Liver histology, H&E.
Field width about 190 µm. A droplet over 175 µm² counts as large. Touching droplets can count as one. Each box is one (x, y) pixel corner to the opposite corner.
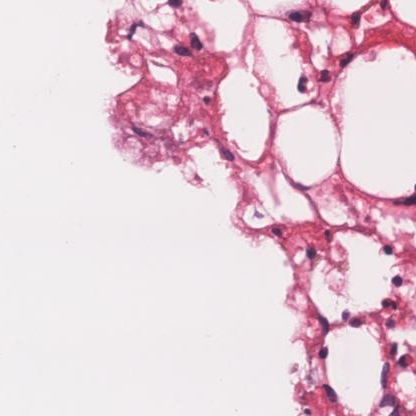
Fat droplets take up about 37% of the tissue in this field, mostly large droplets by area: 8 large droplets (about 34% of the tissue) and 8 small droplets.
The large droplets:
(196, 0) to (243, 51)
(220, 69) to (269, 161)
(254, 21) to (307, 106)
(275, 107) to (337, 187)
(309, 264) to (338, 321)
(326, 327) to (383, 414)
(339, 232) to (391, 312)
(342, 53) to (415, 197)